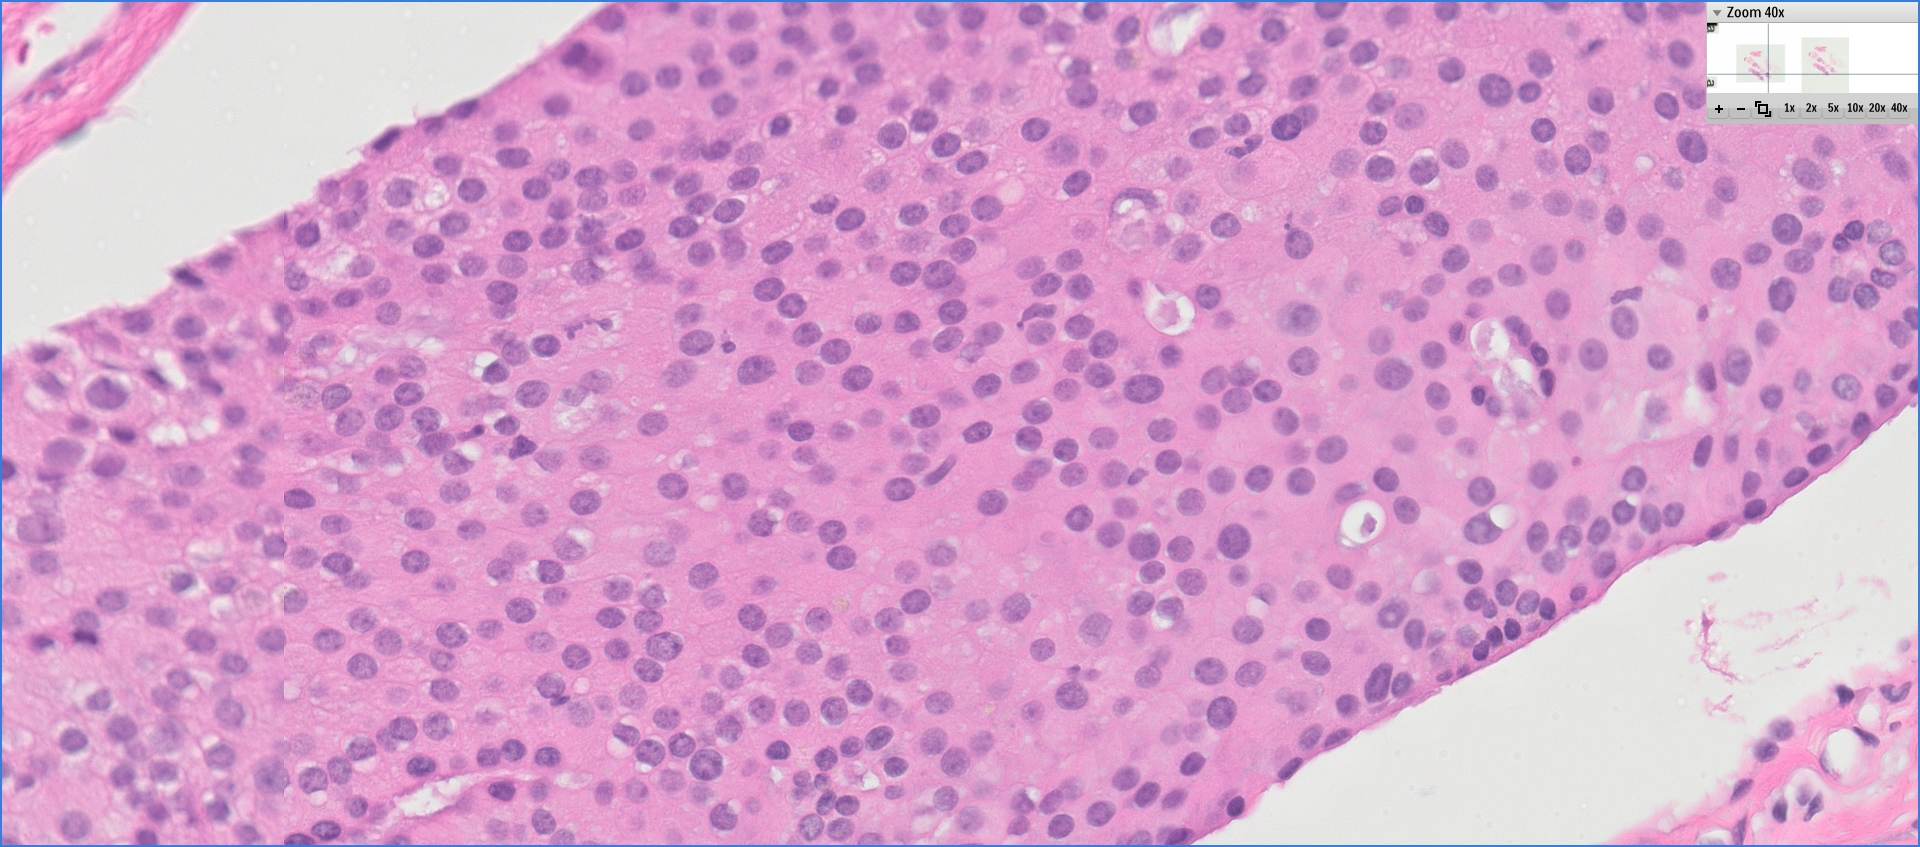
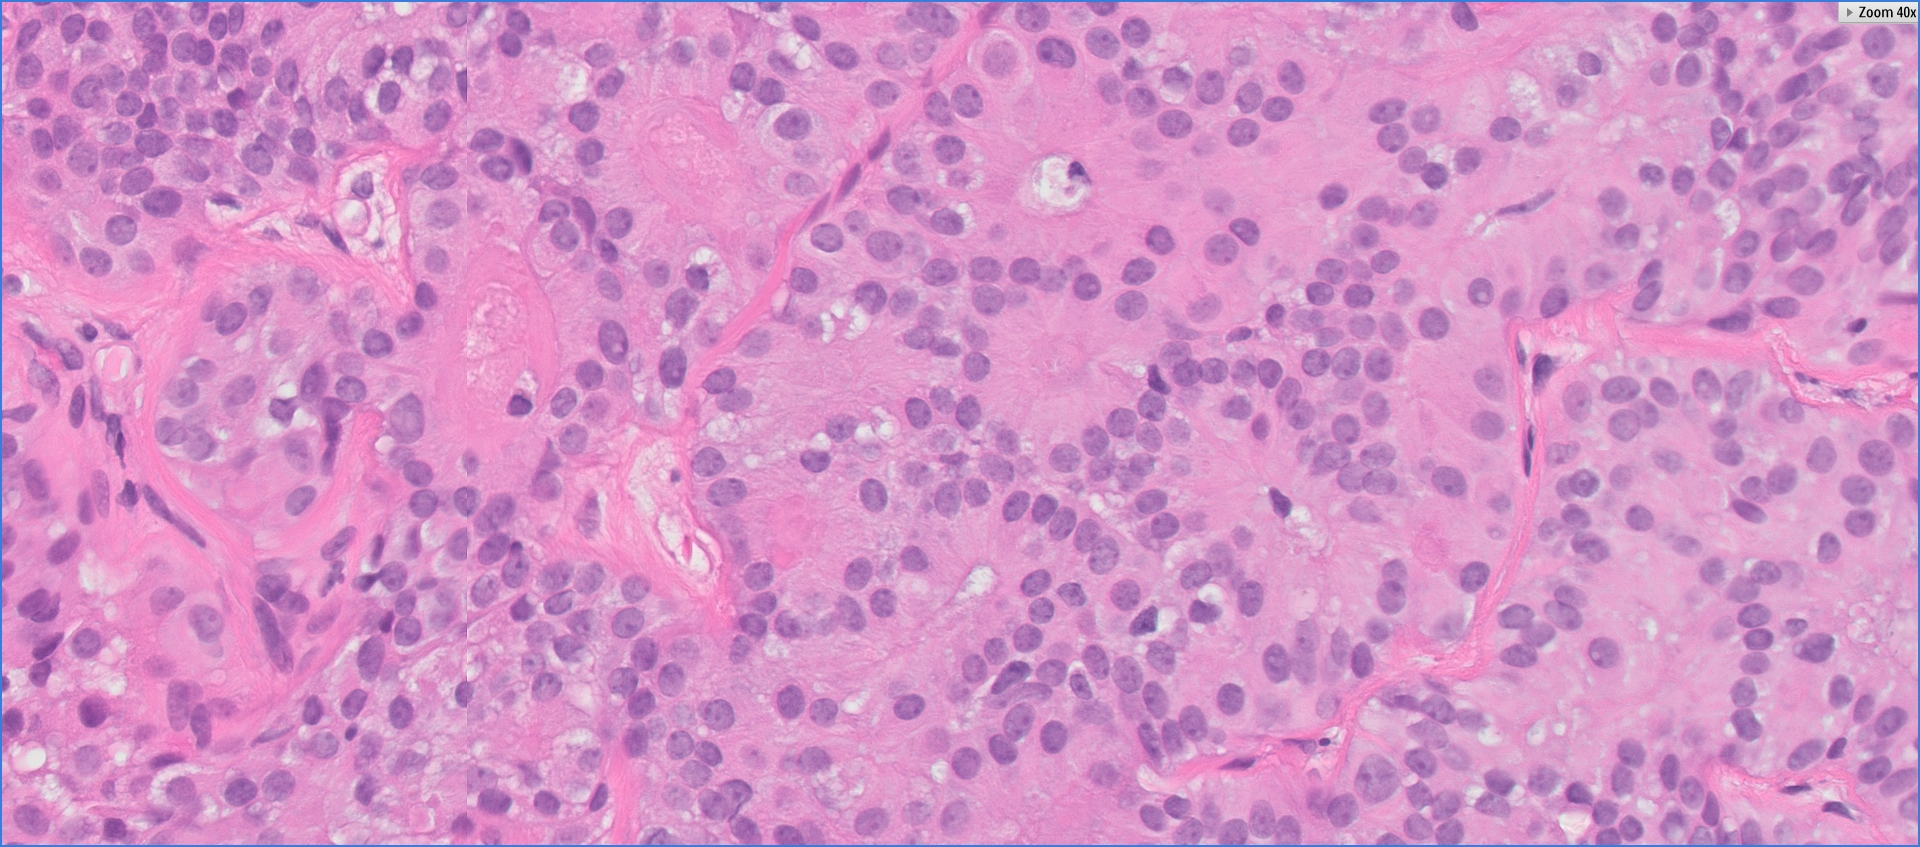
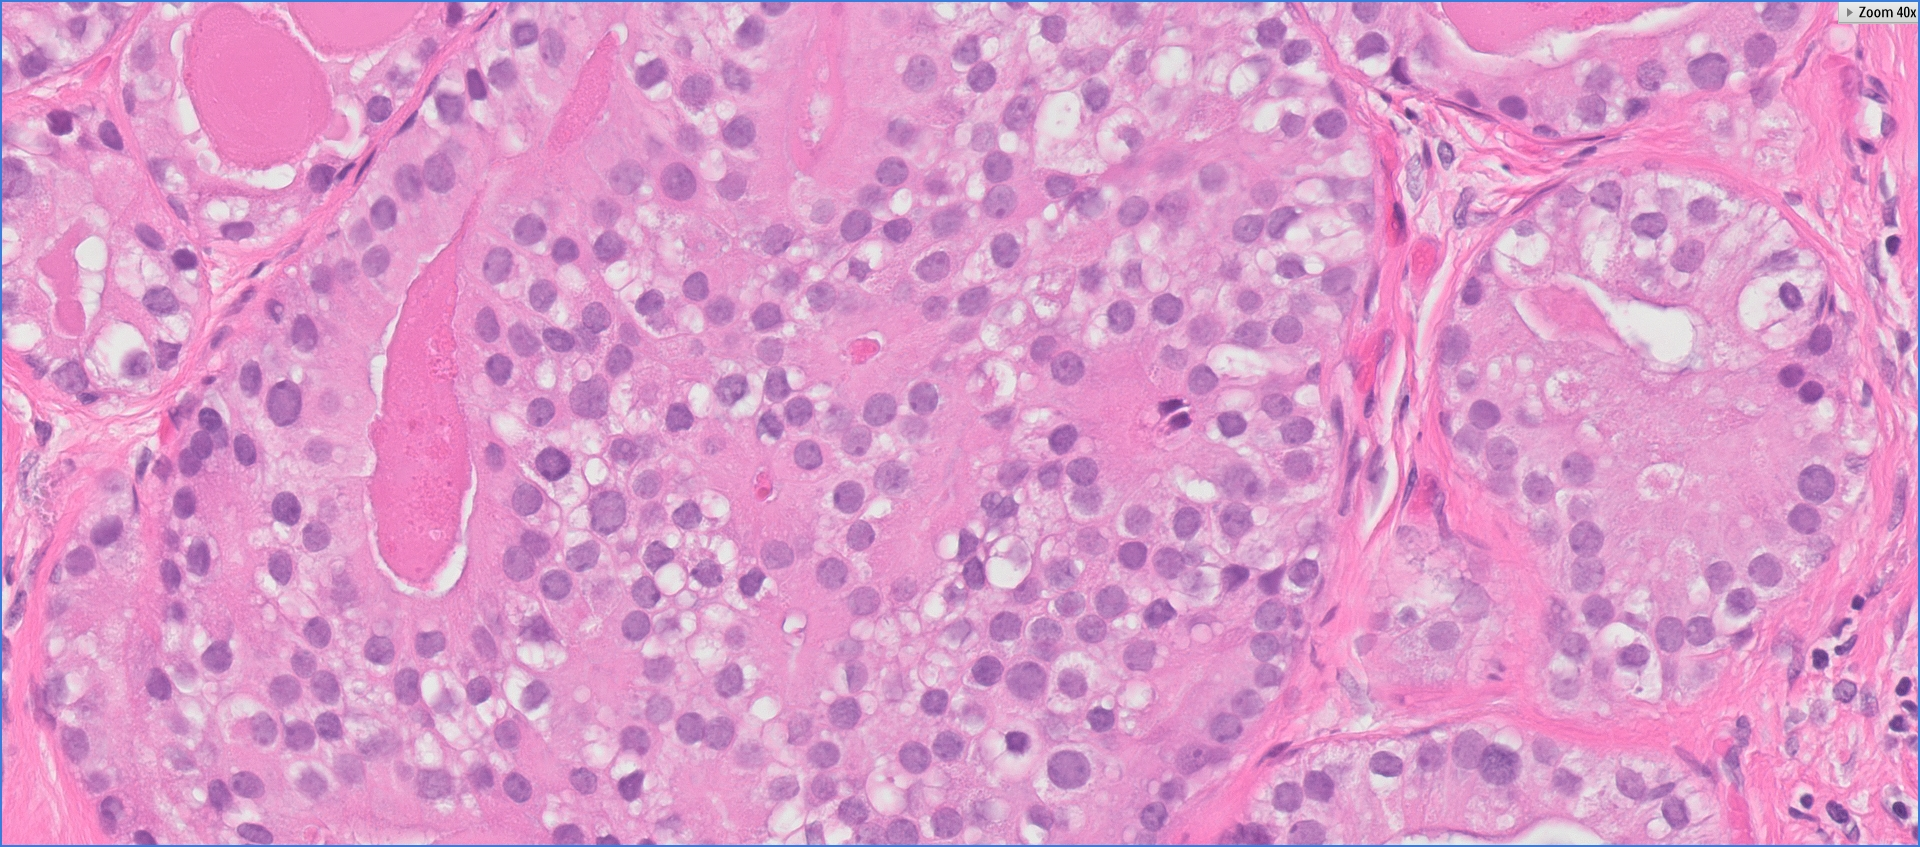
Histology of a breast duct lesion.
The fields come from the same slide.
This is ductal carcinoma in situ, nuclear grade 1.